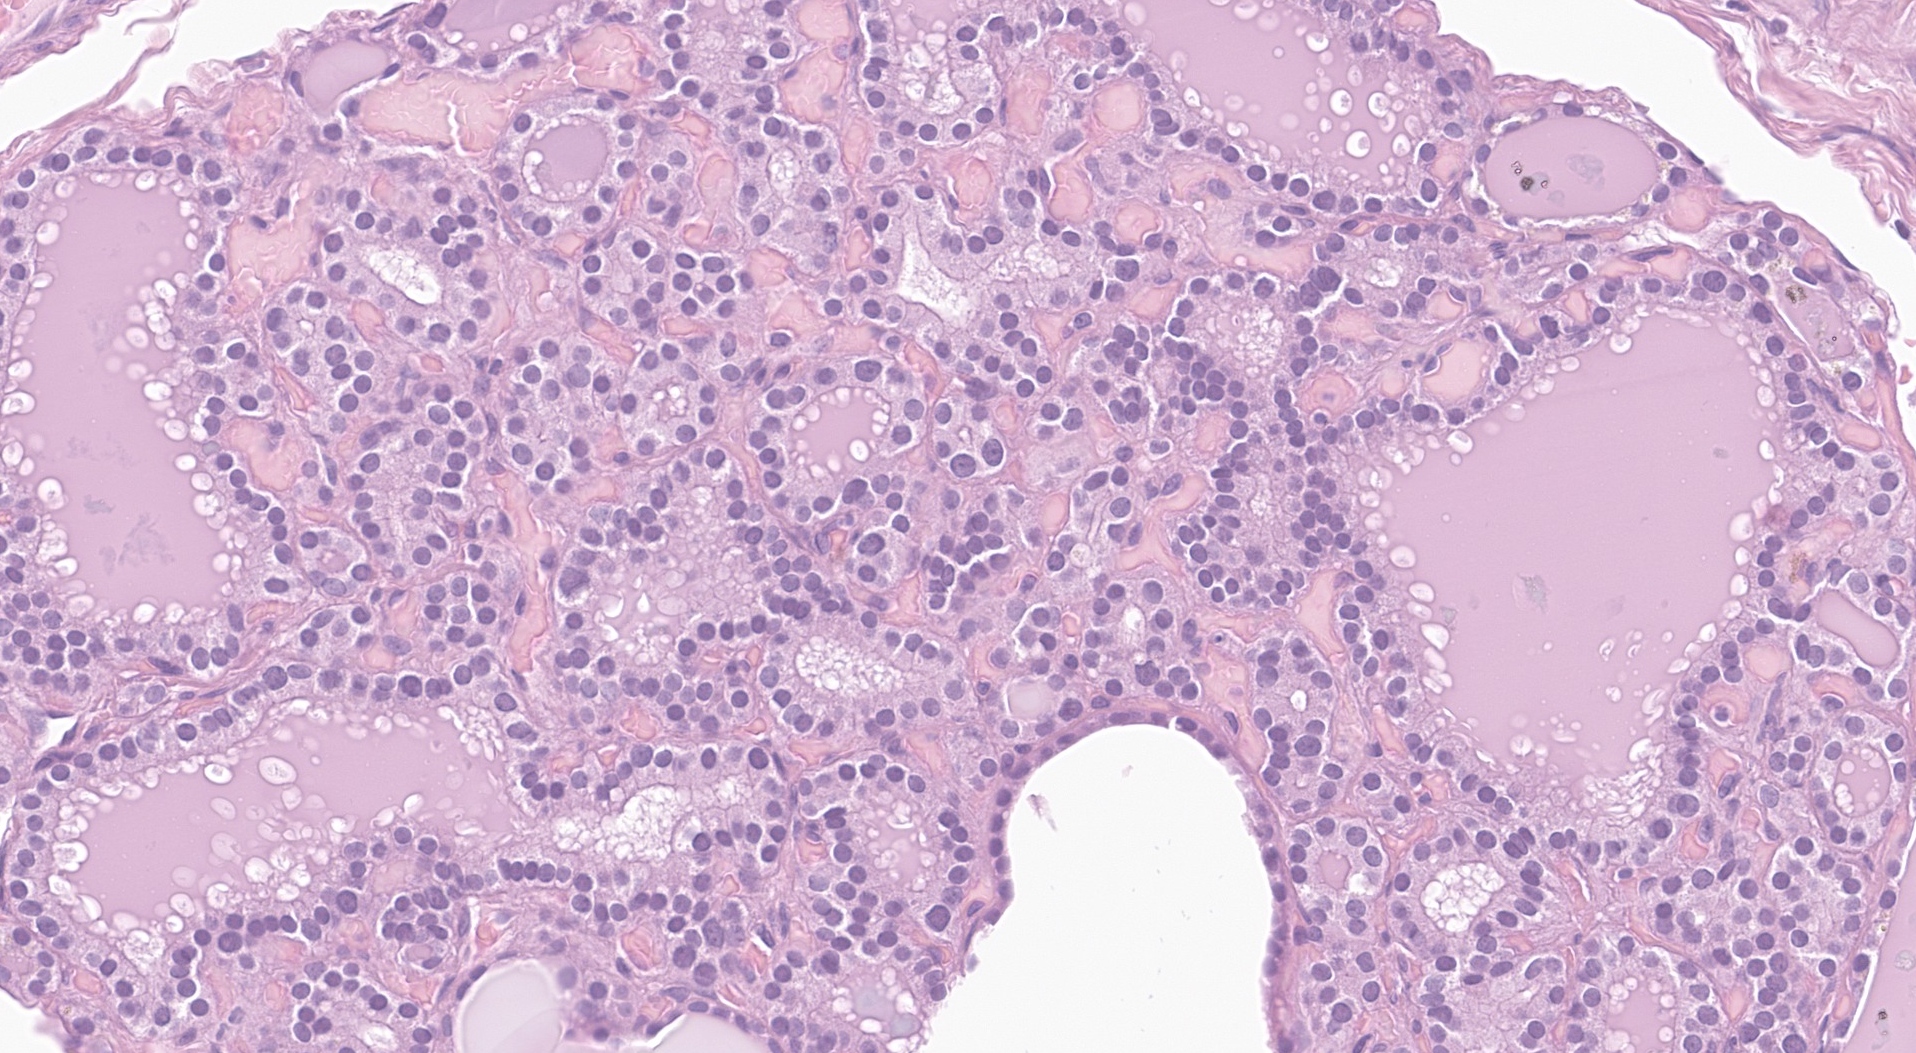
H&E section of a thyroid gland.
Features of papillary thyroid carcinoma are not seen.